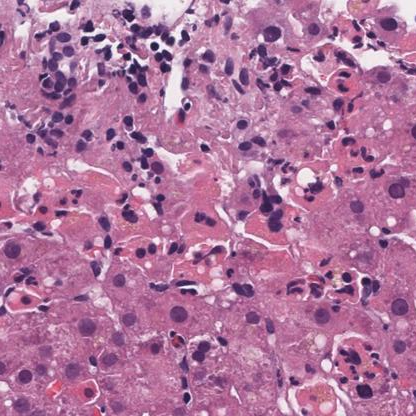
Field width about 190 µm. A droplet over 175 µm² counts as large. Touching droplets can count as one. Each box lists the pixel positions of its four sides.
H&E section of a liver graft biopsy.
Steatosis: about 1.4% of the tissue area
Pattern: only small droplets
Droplets: about 40 small droplets